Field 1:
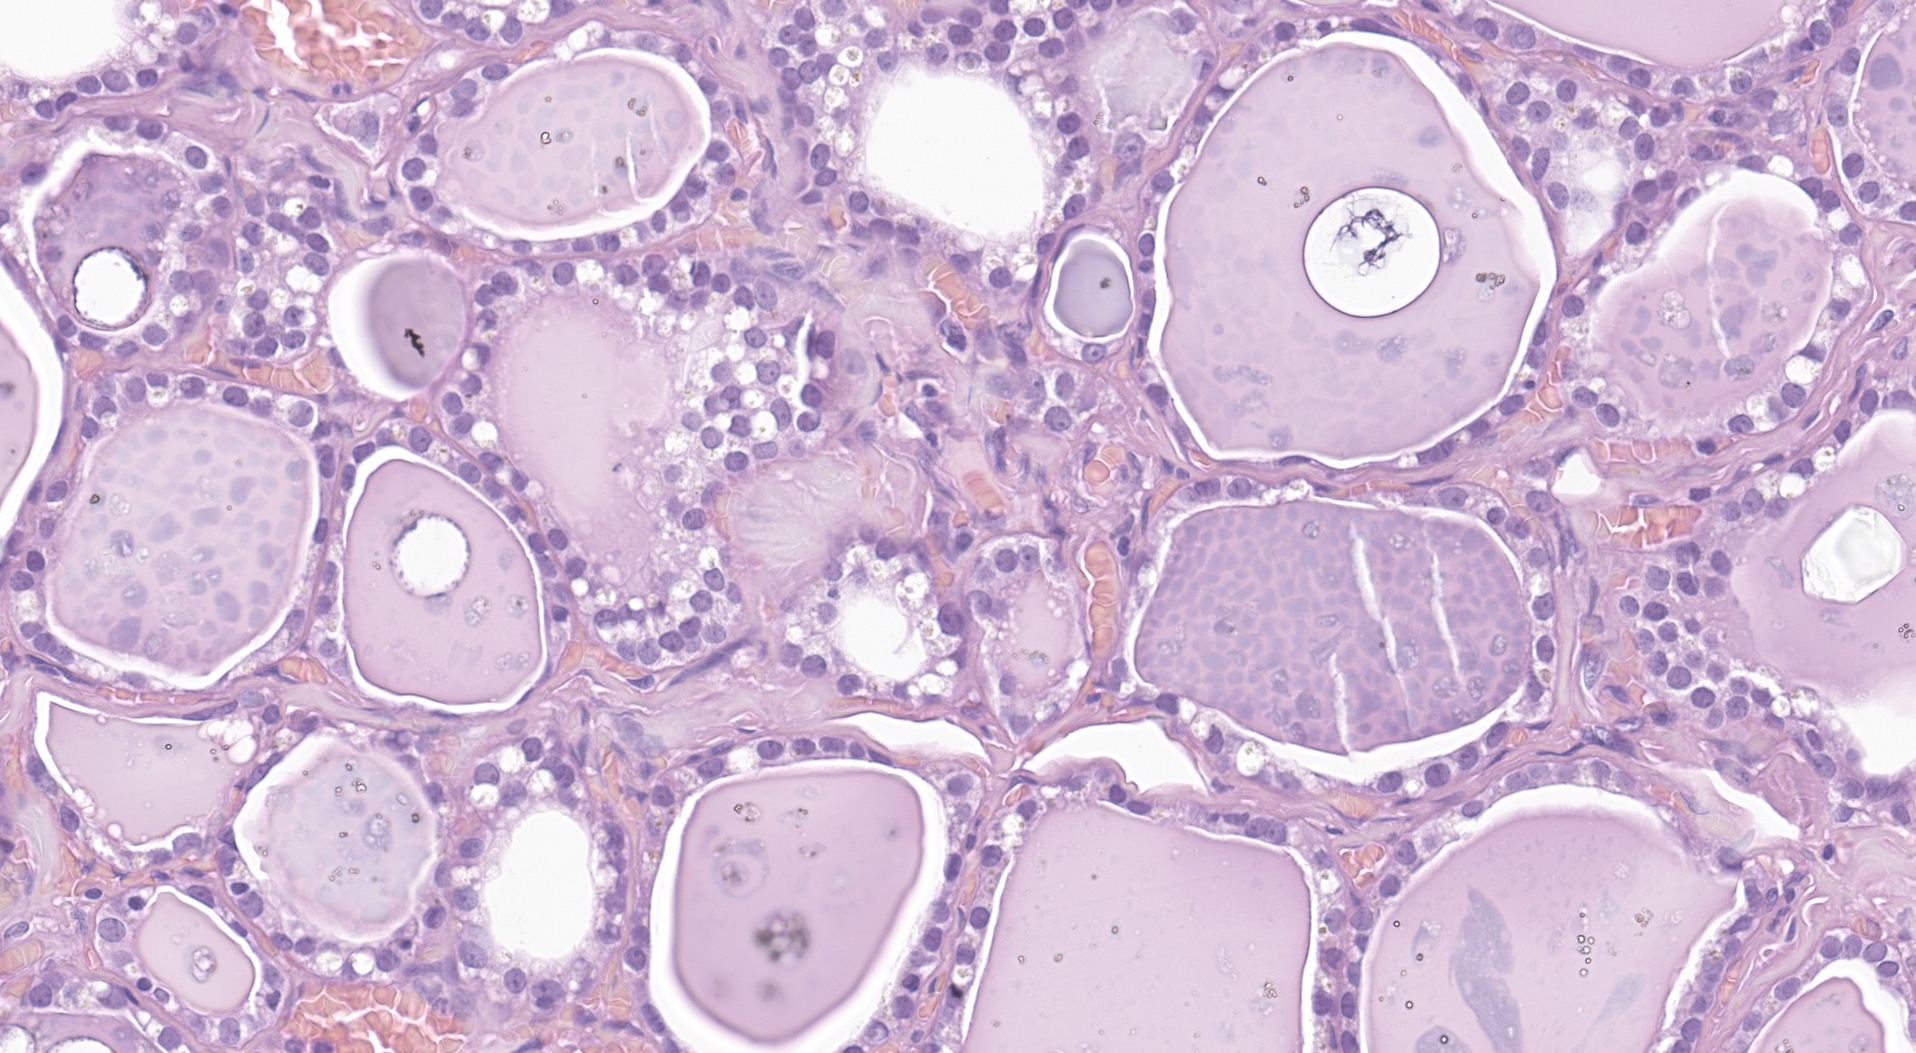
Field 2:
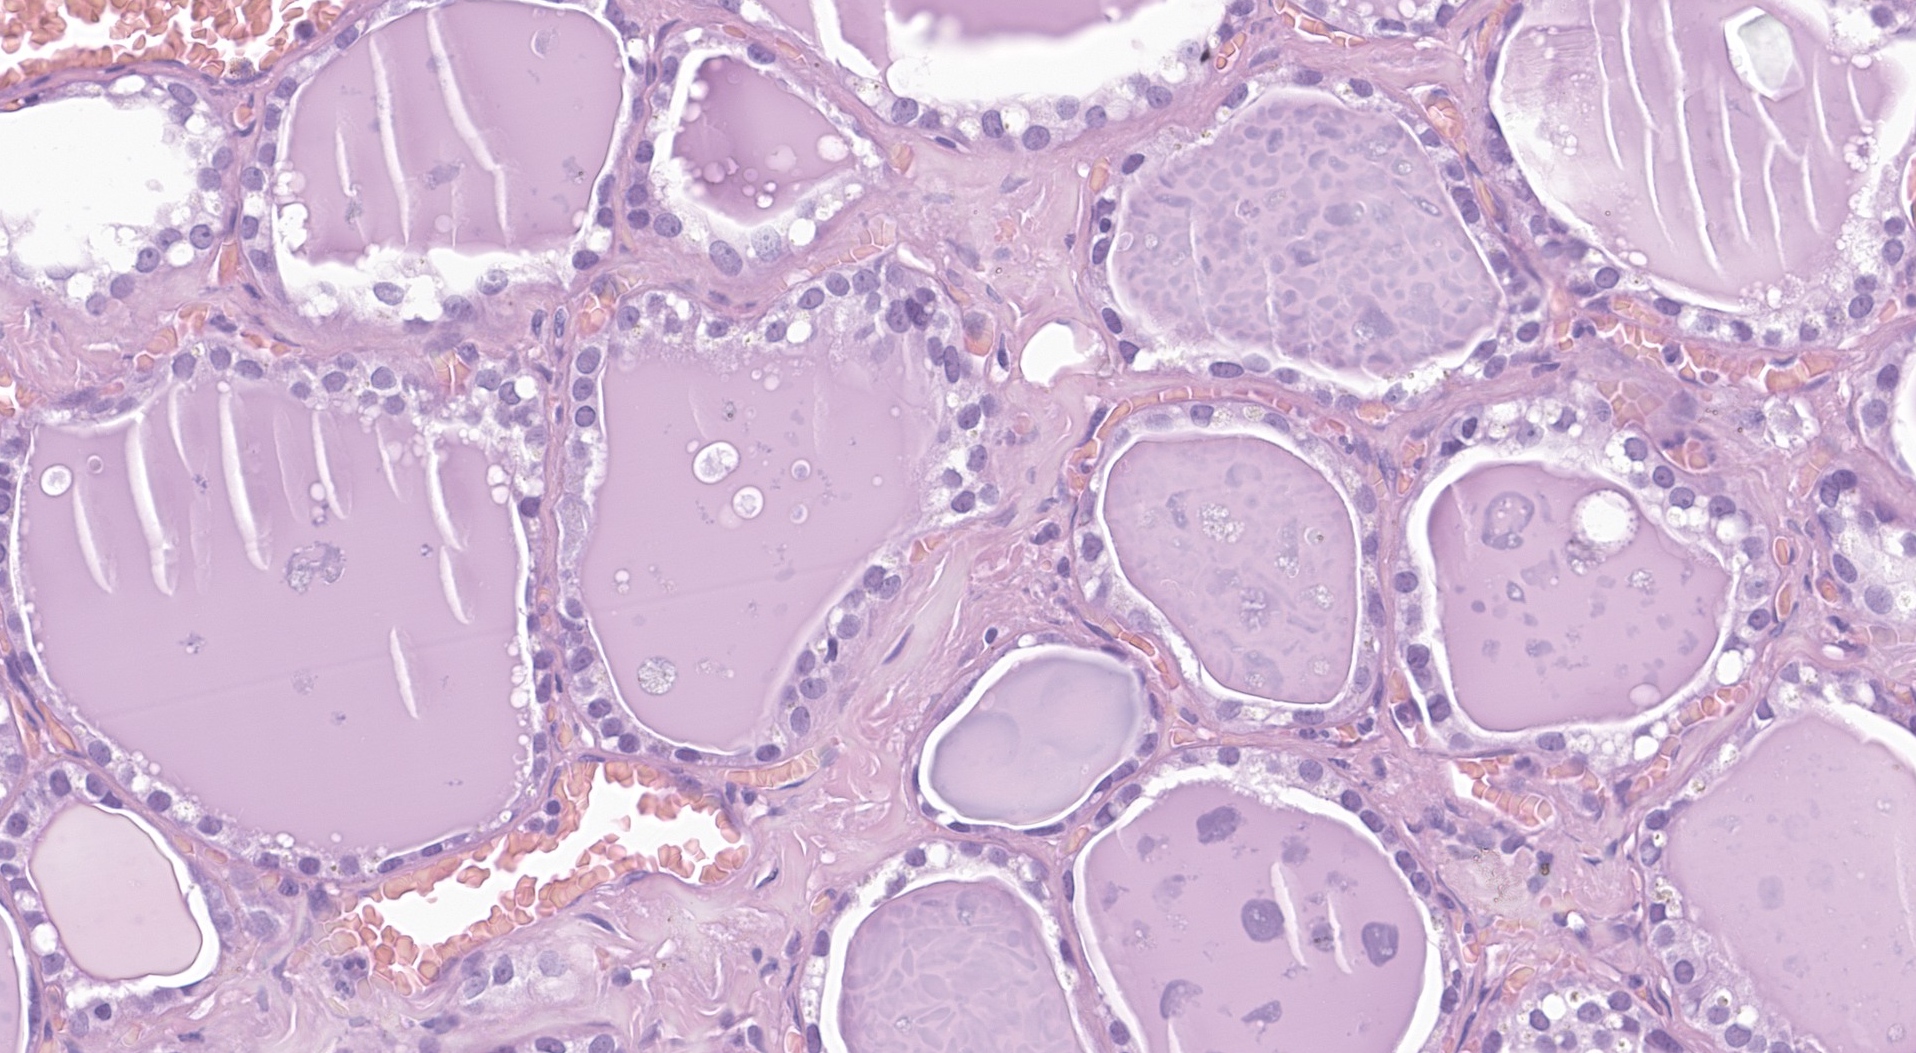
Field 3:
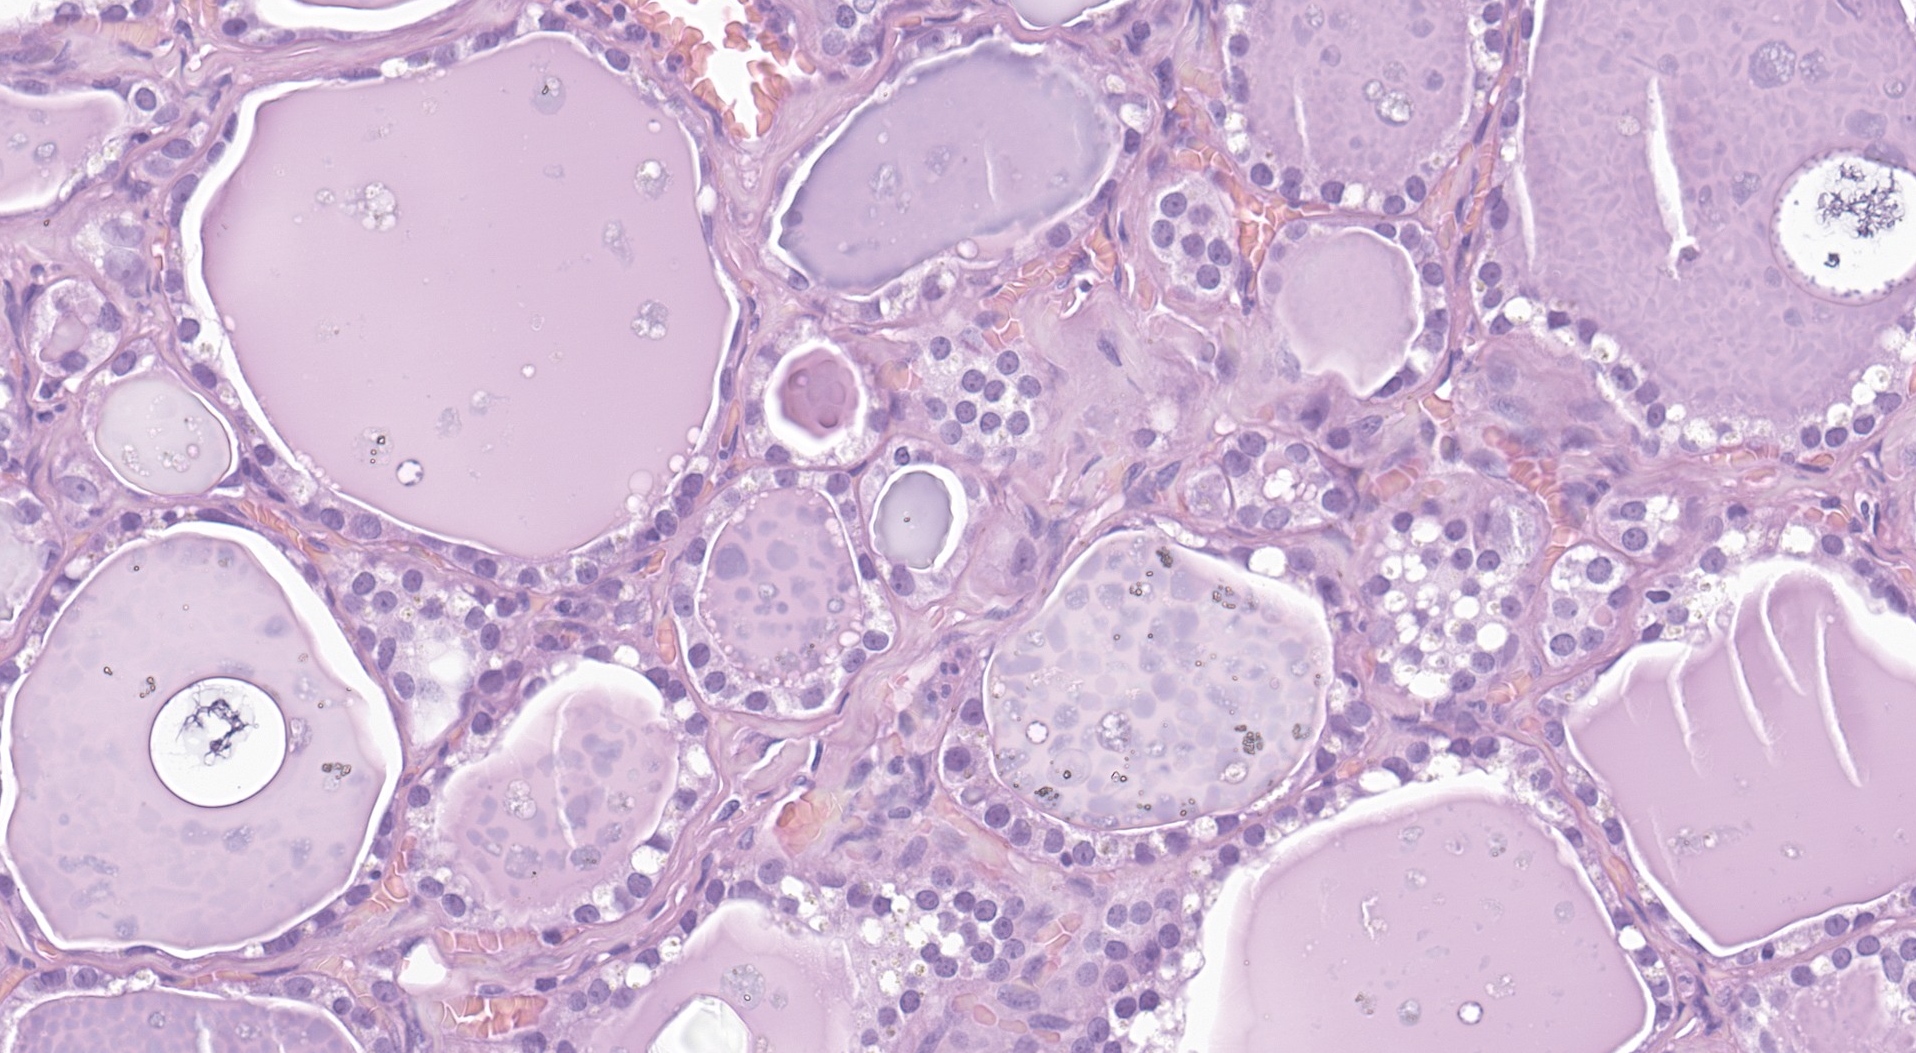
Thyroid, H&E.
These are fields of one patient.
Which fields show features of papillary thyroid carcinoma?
None of them.